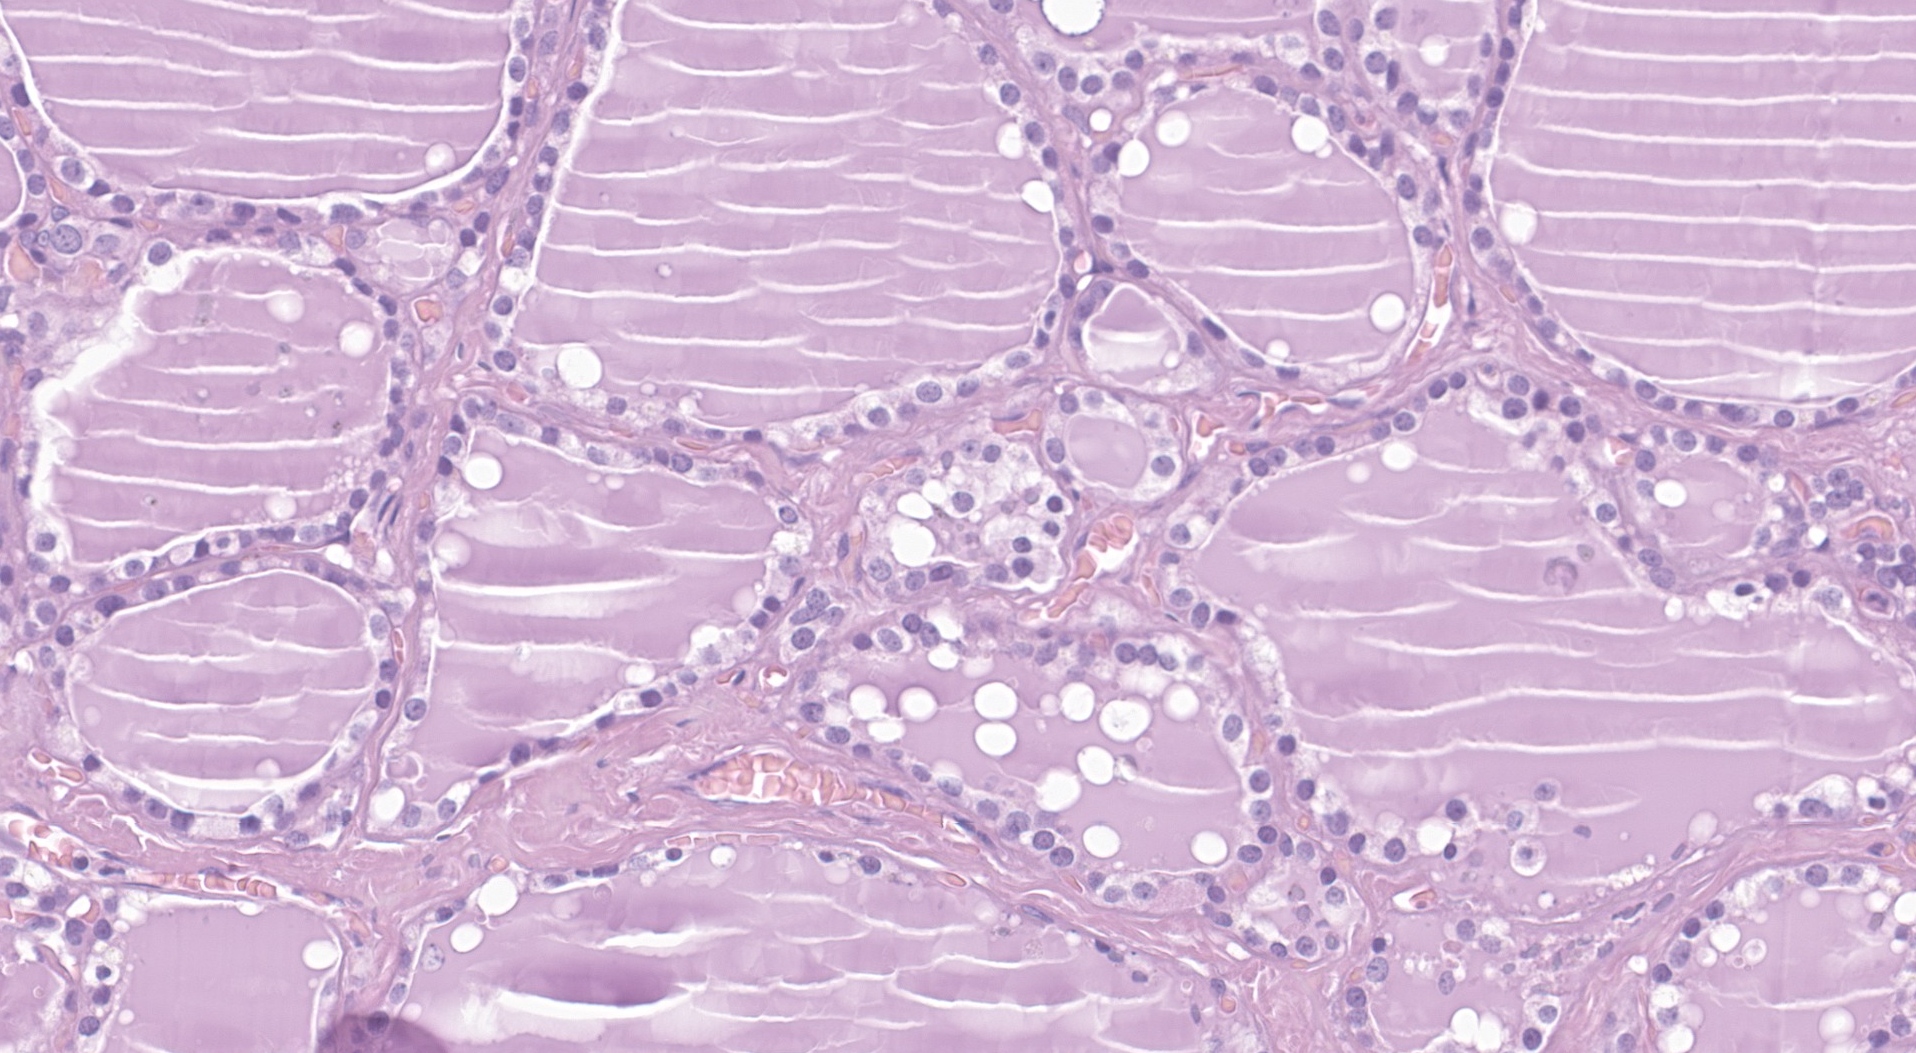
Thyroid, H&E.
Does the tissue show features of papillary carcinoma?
No. This thyroid tissue does not look like papillary carcinoma.